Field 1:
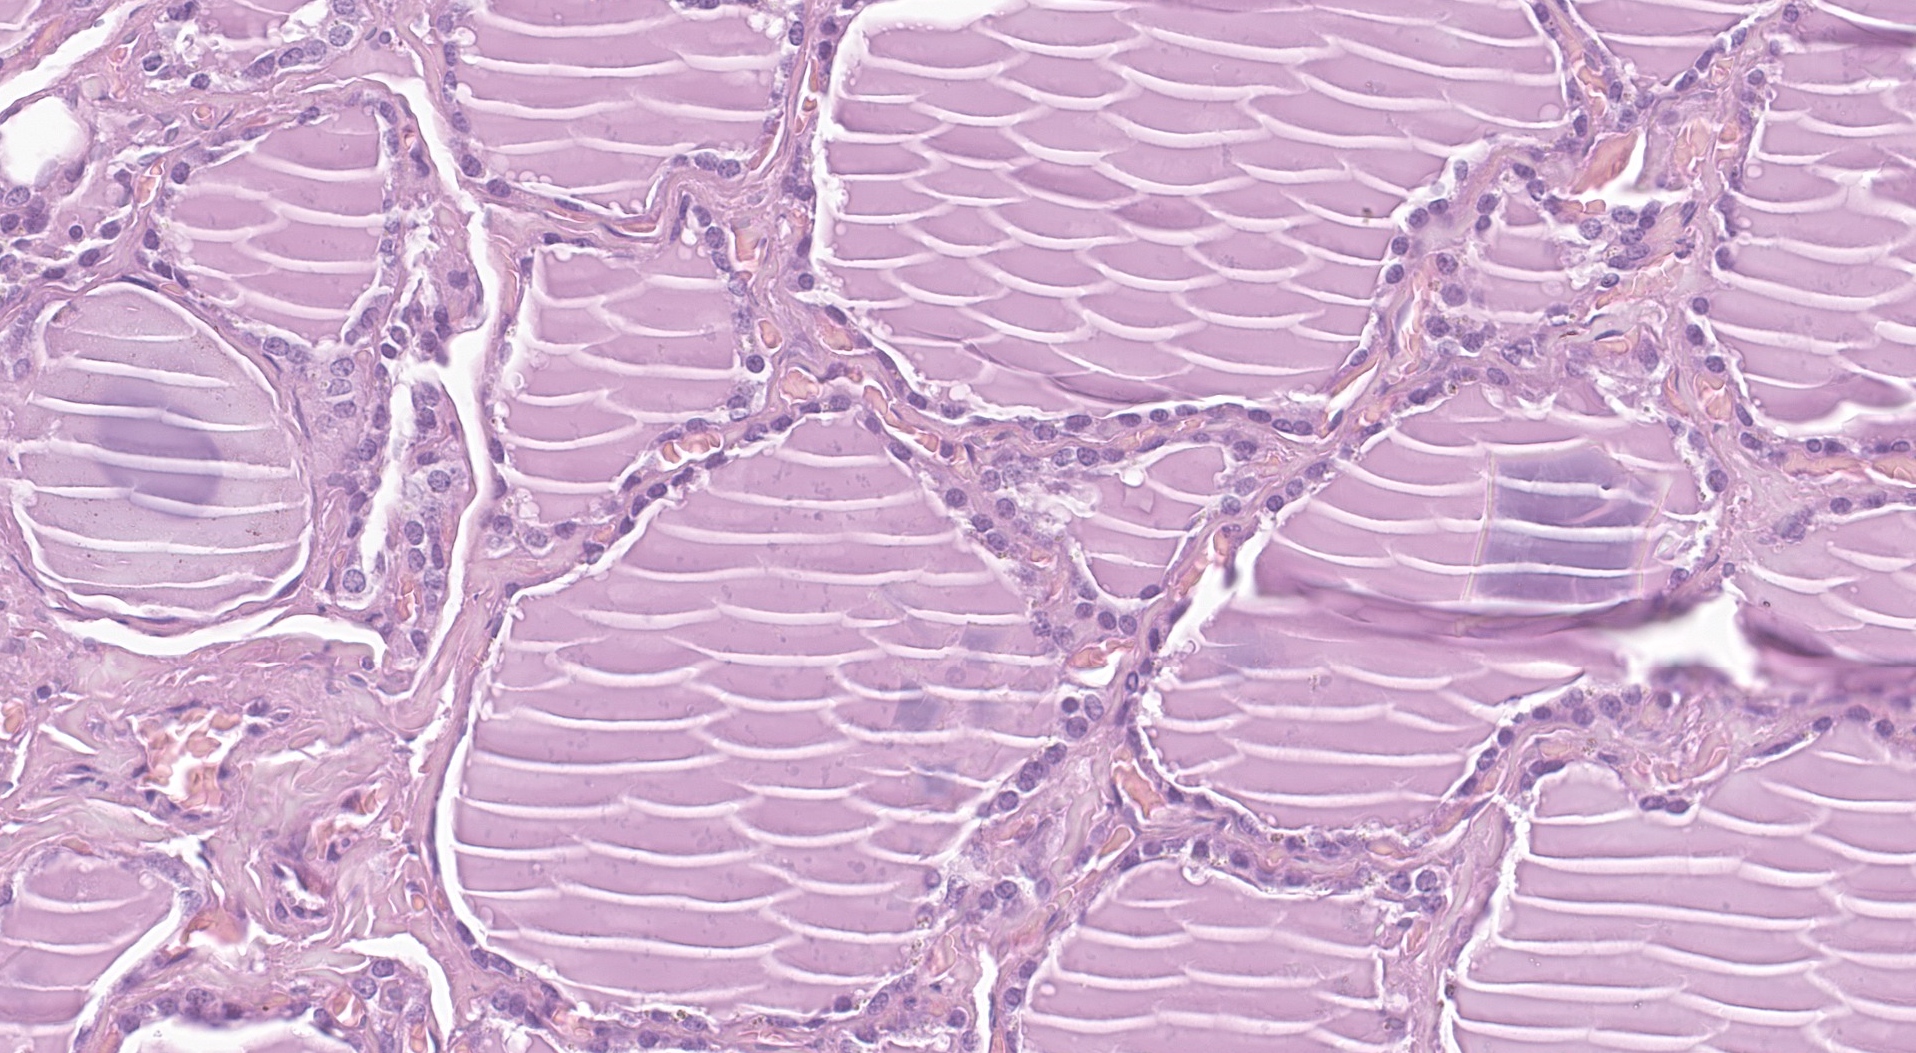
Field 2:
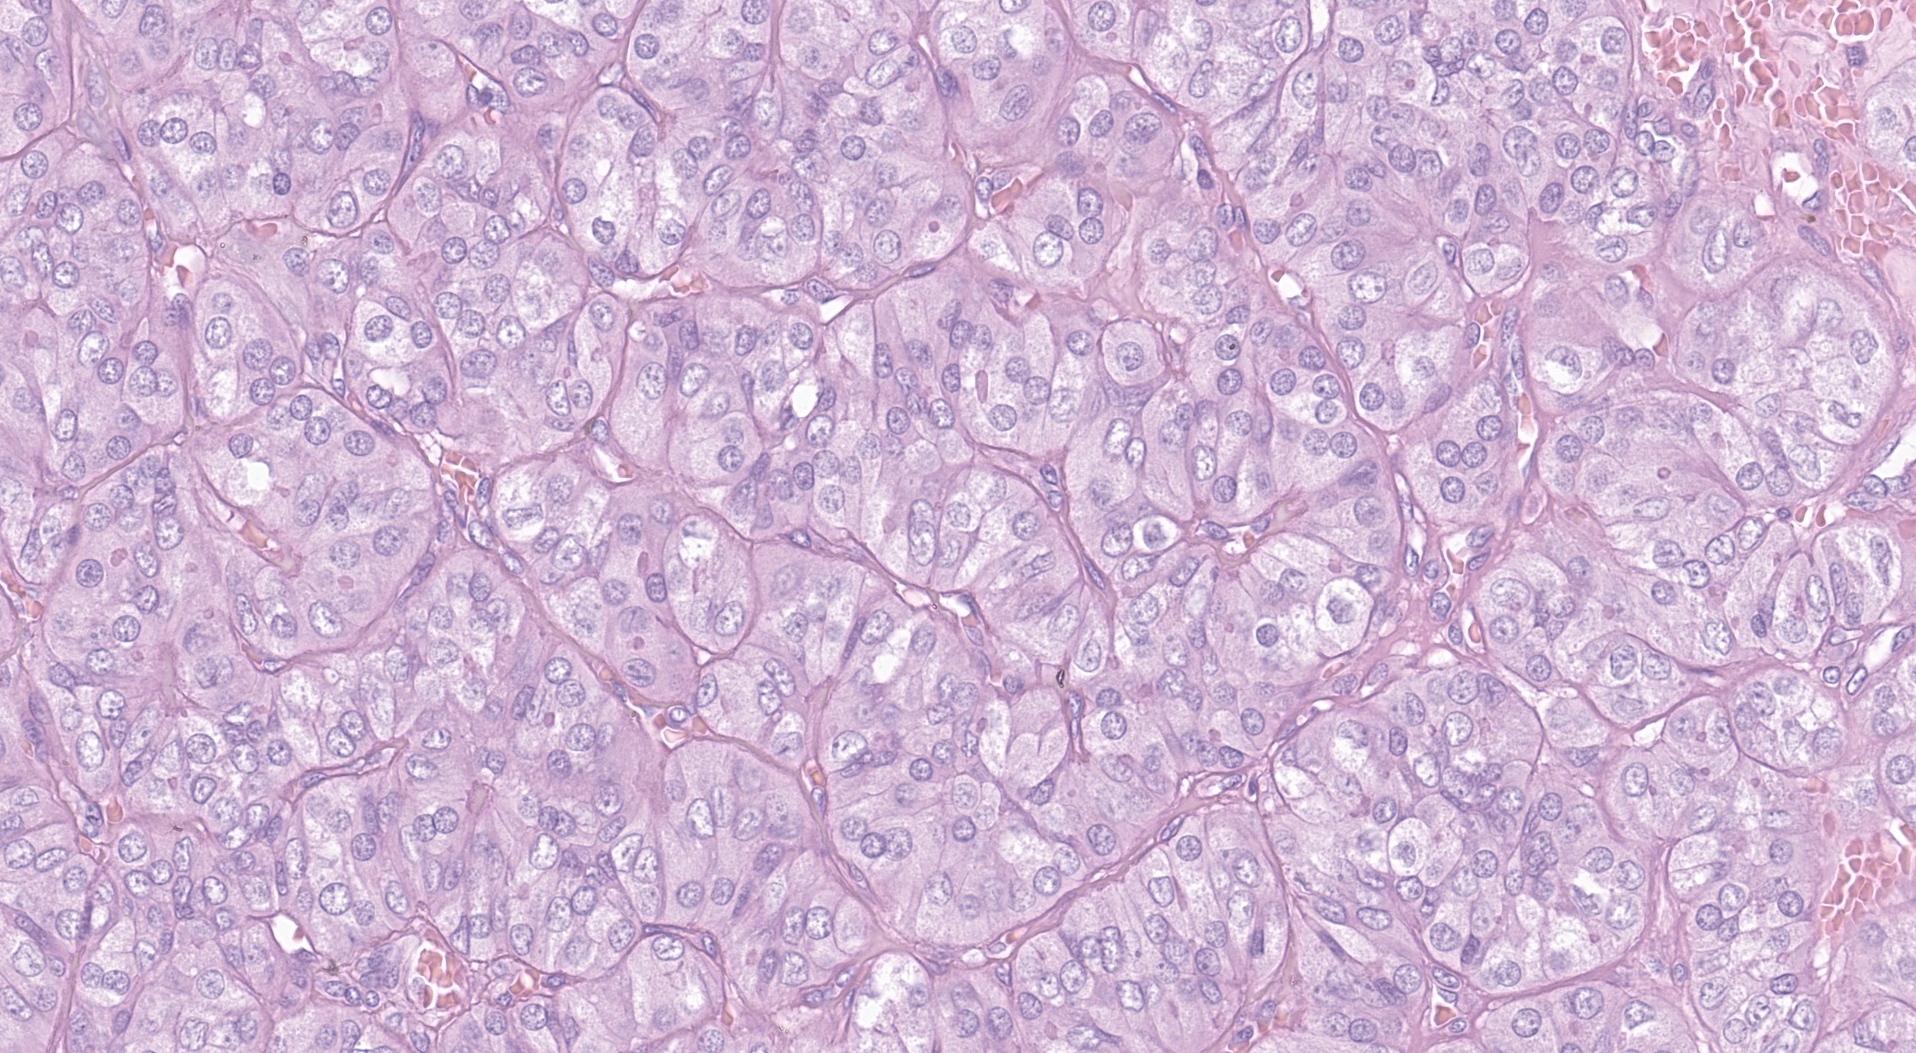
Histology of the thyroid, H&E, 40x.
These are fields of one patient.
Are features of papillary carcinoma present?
Field 1: no features of papillary thyroid carcinoma.
Field 2: features of papillary thyroid carcinoma.